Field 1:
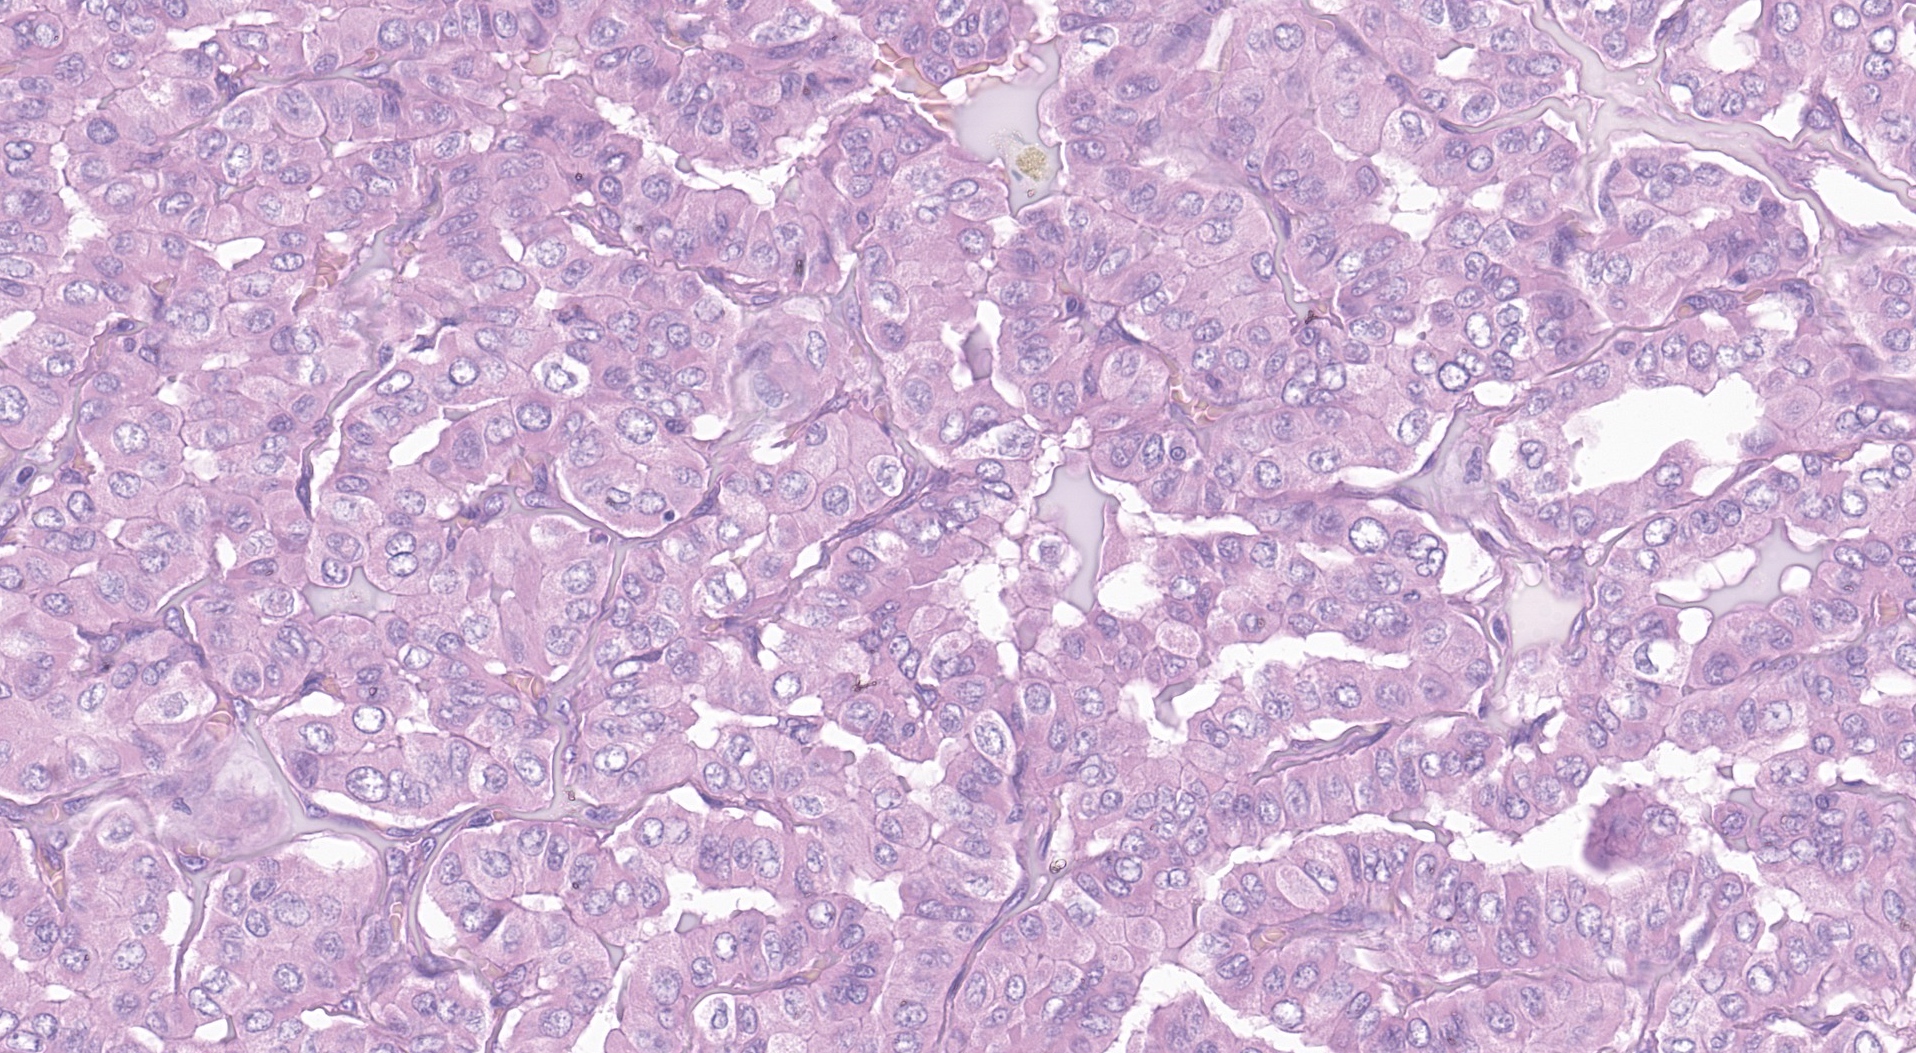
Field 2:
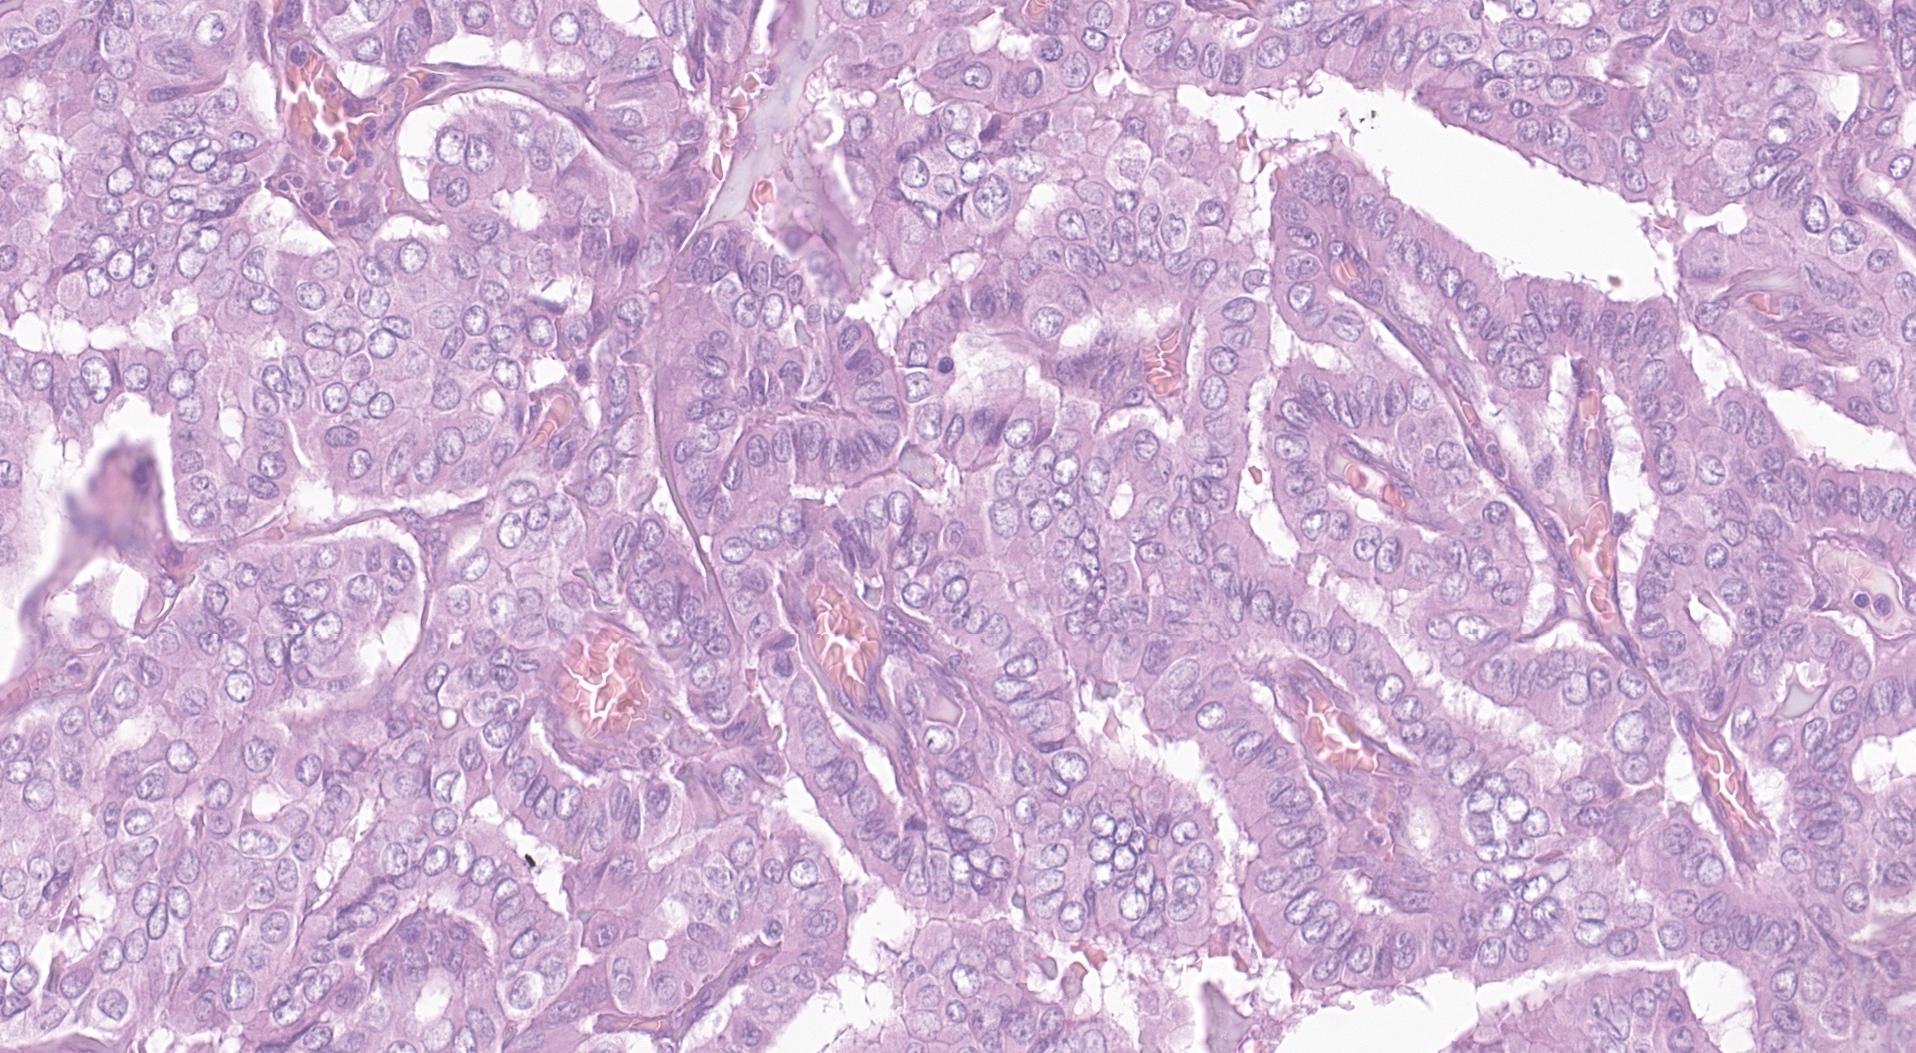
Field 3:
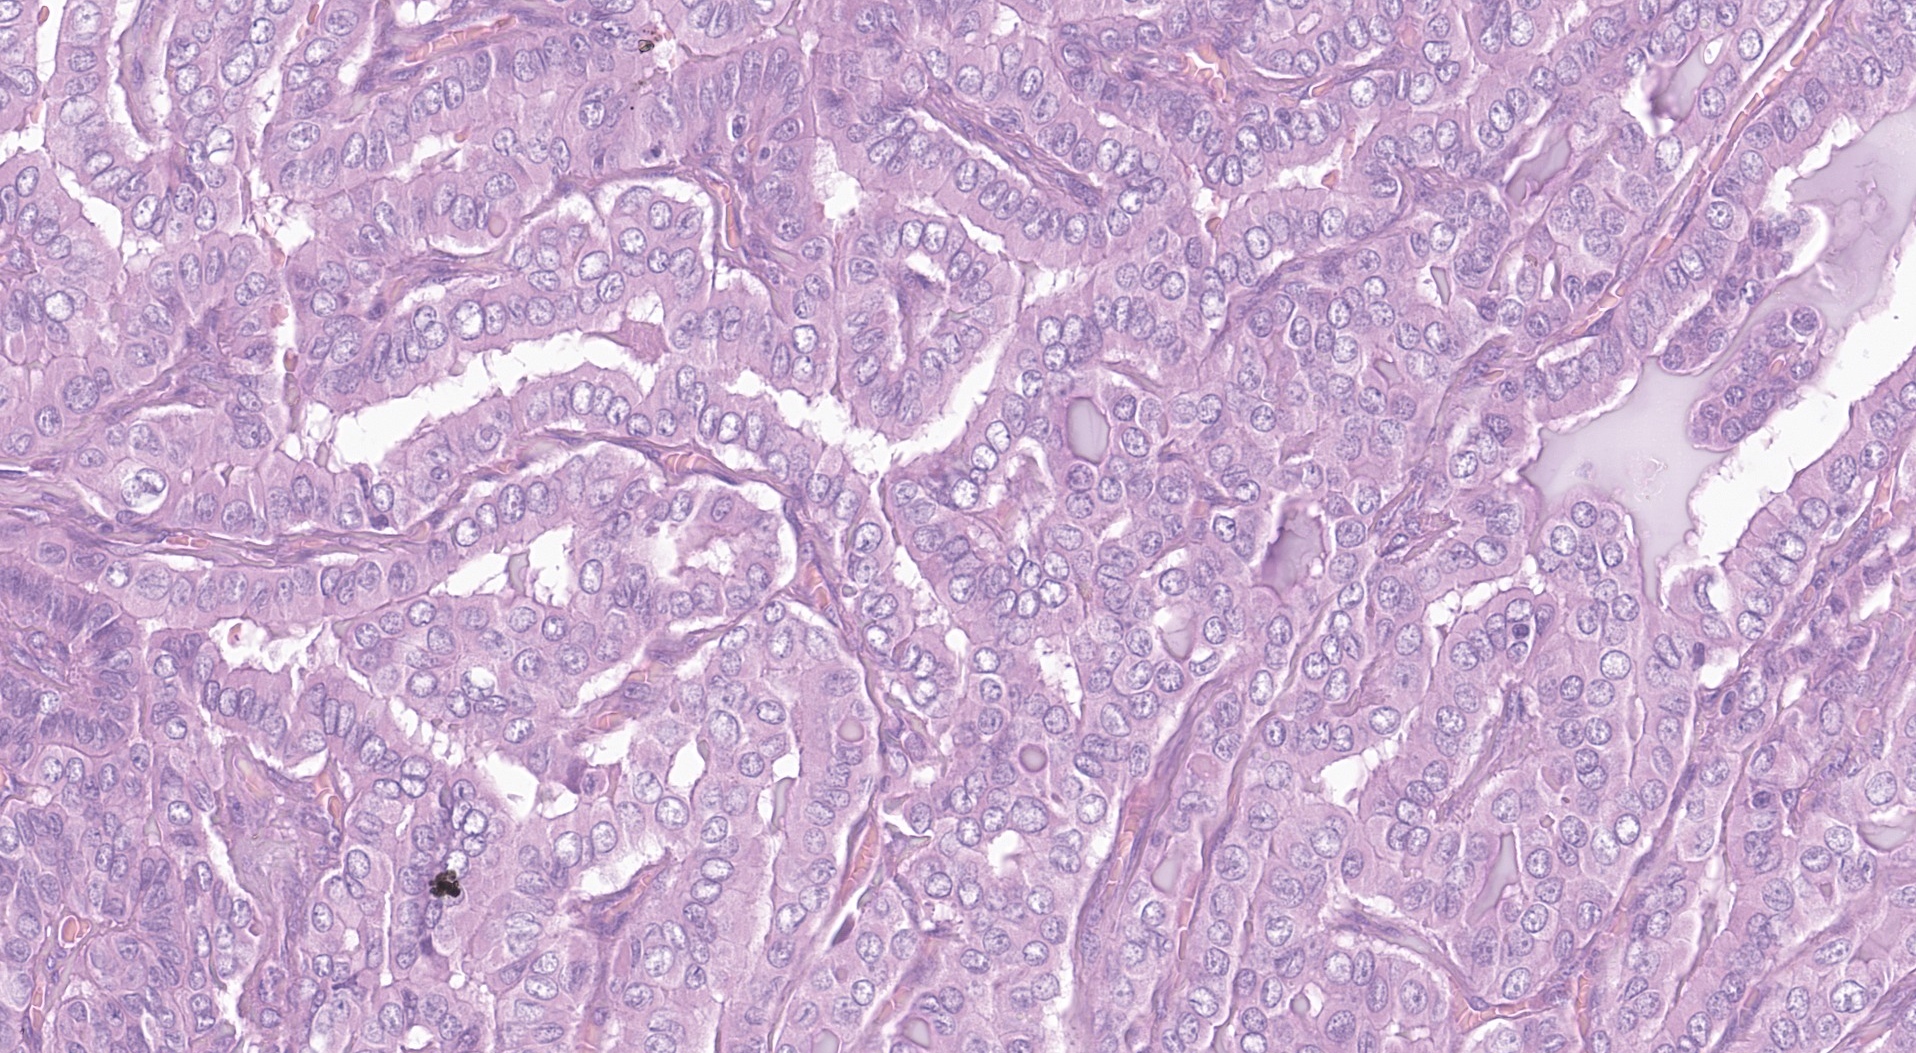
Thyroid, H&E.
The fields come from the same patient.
Microscopy: features of papillary thyroid carcinoma (PTC).